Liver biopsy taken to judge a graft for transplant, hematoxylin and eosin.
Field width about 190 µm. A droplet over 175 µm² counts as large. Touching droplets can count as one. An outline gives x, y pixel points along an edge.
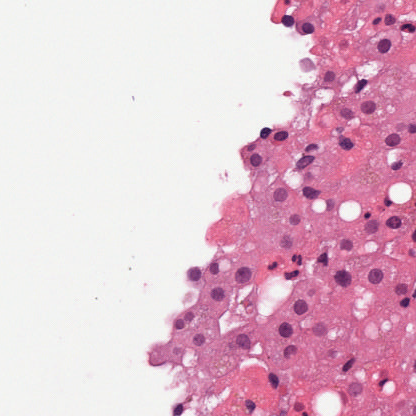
Steatosis: about 3% of the tissue area
Pattern: only small droplets
Droplets: about 15 small droplets